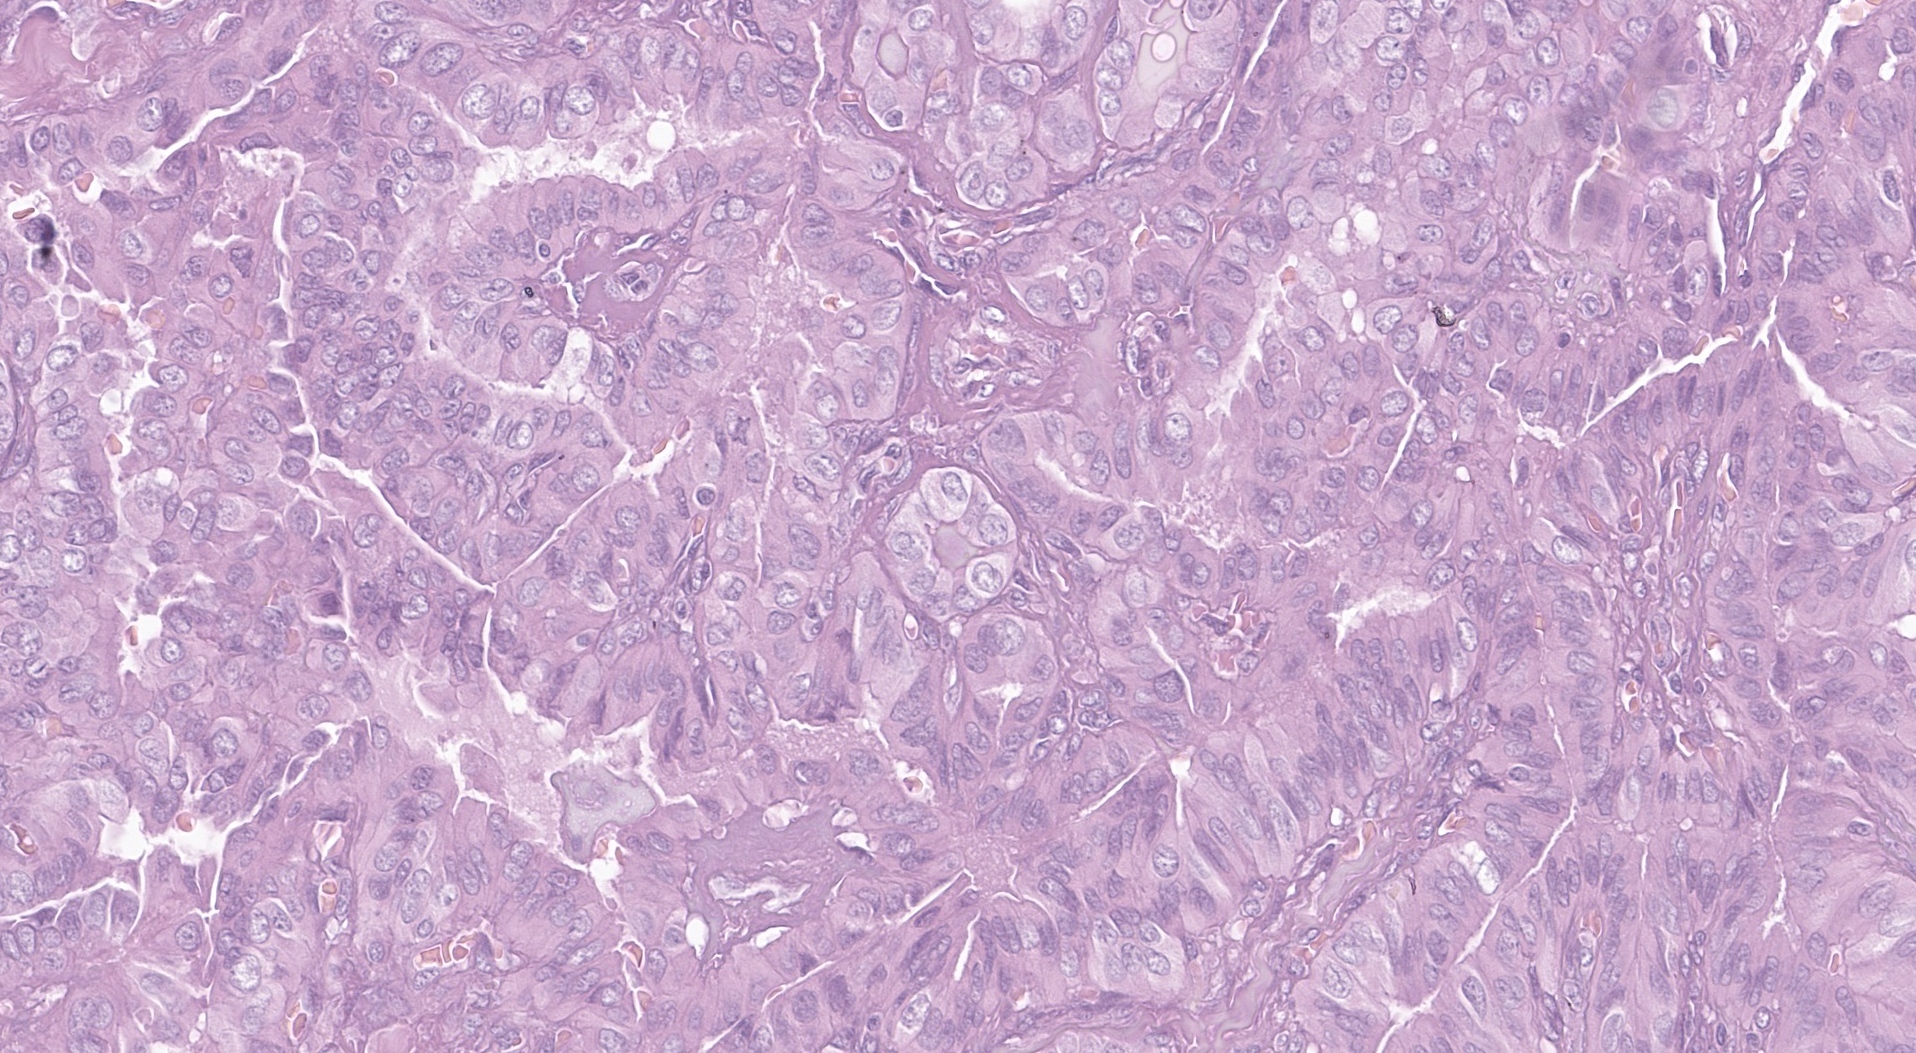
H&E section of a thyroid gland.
Findings: features of papillary thyroid carcinoma.